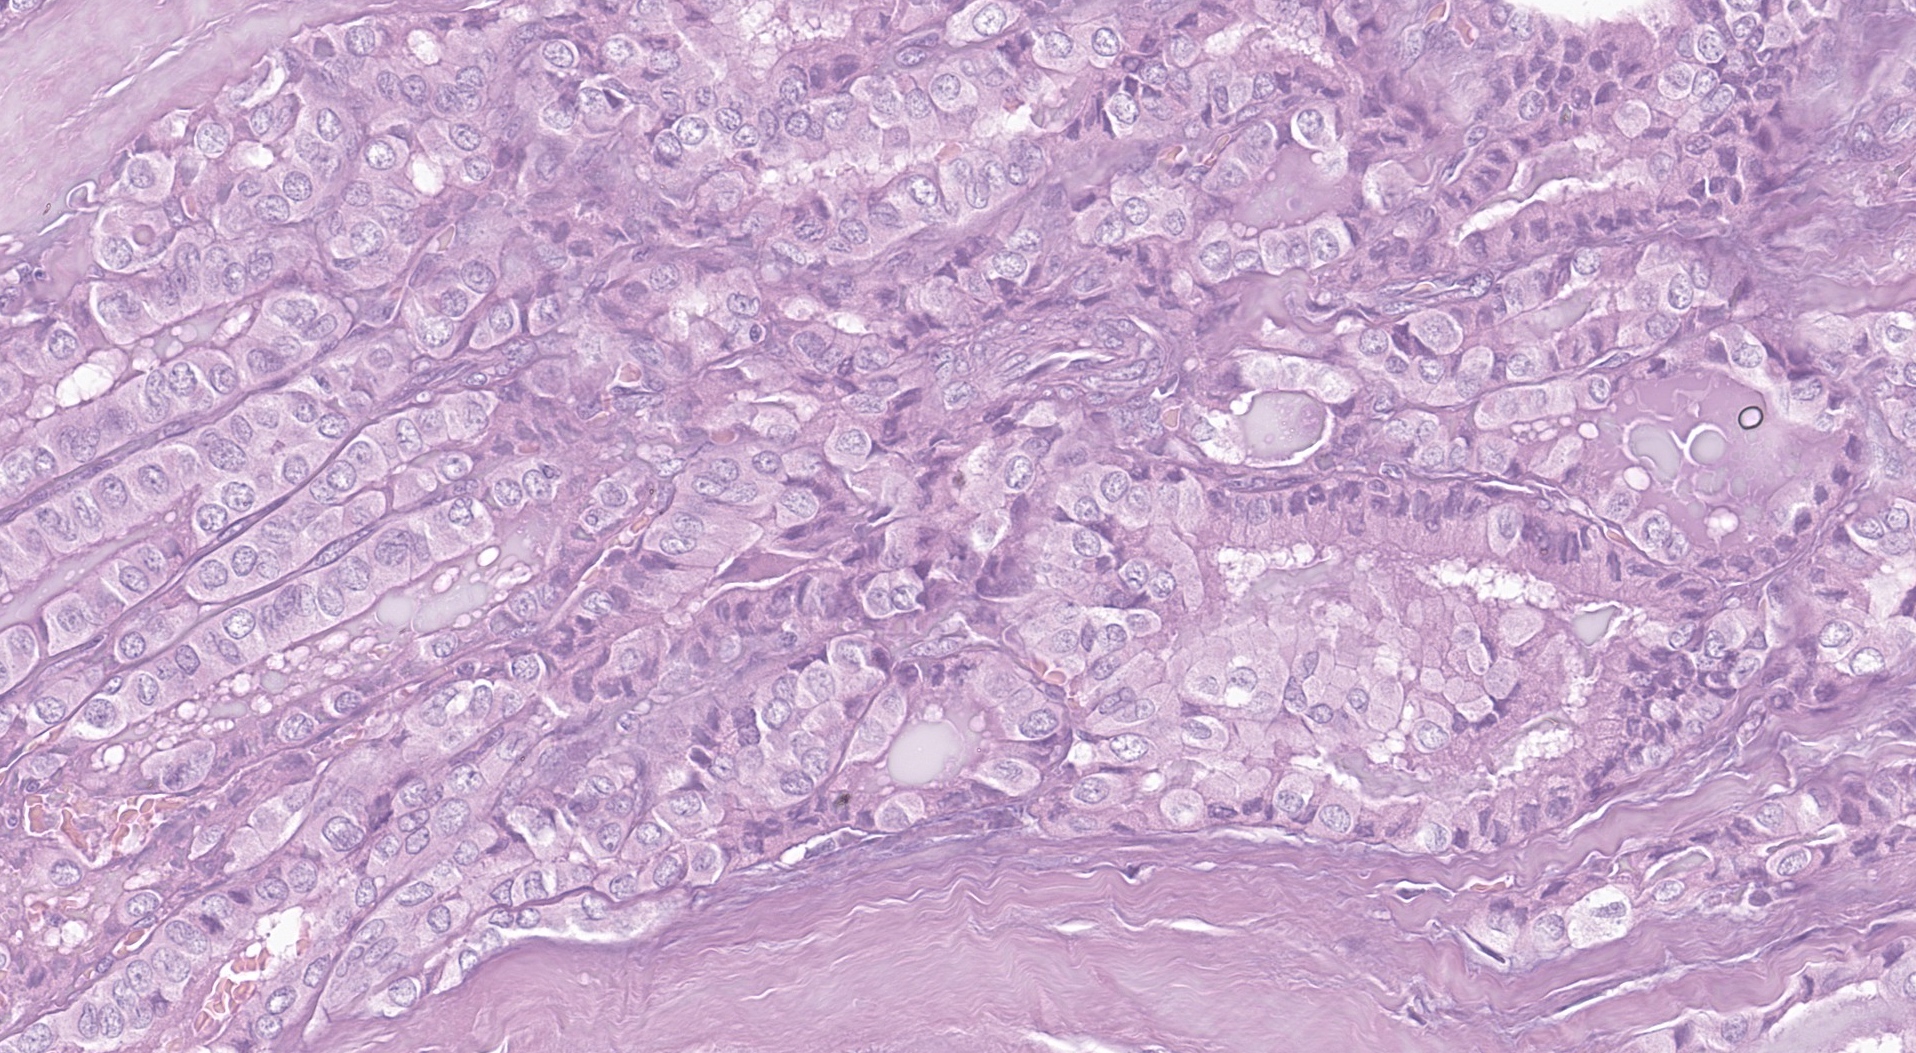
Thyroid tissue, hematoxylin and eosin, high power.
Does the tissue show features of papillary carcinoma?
Yes. The findings are consistent with papillary carcinoma of the thyroid.